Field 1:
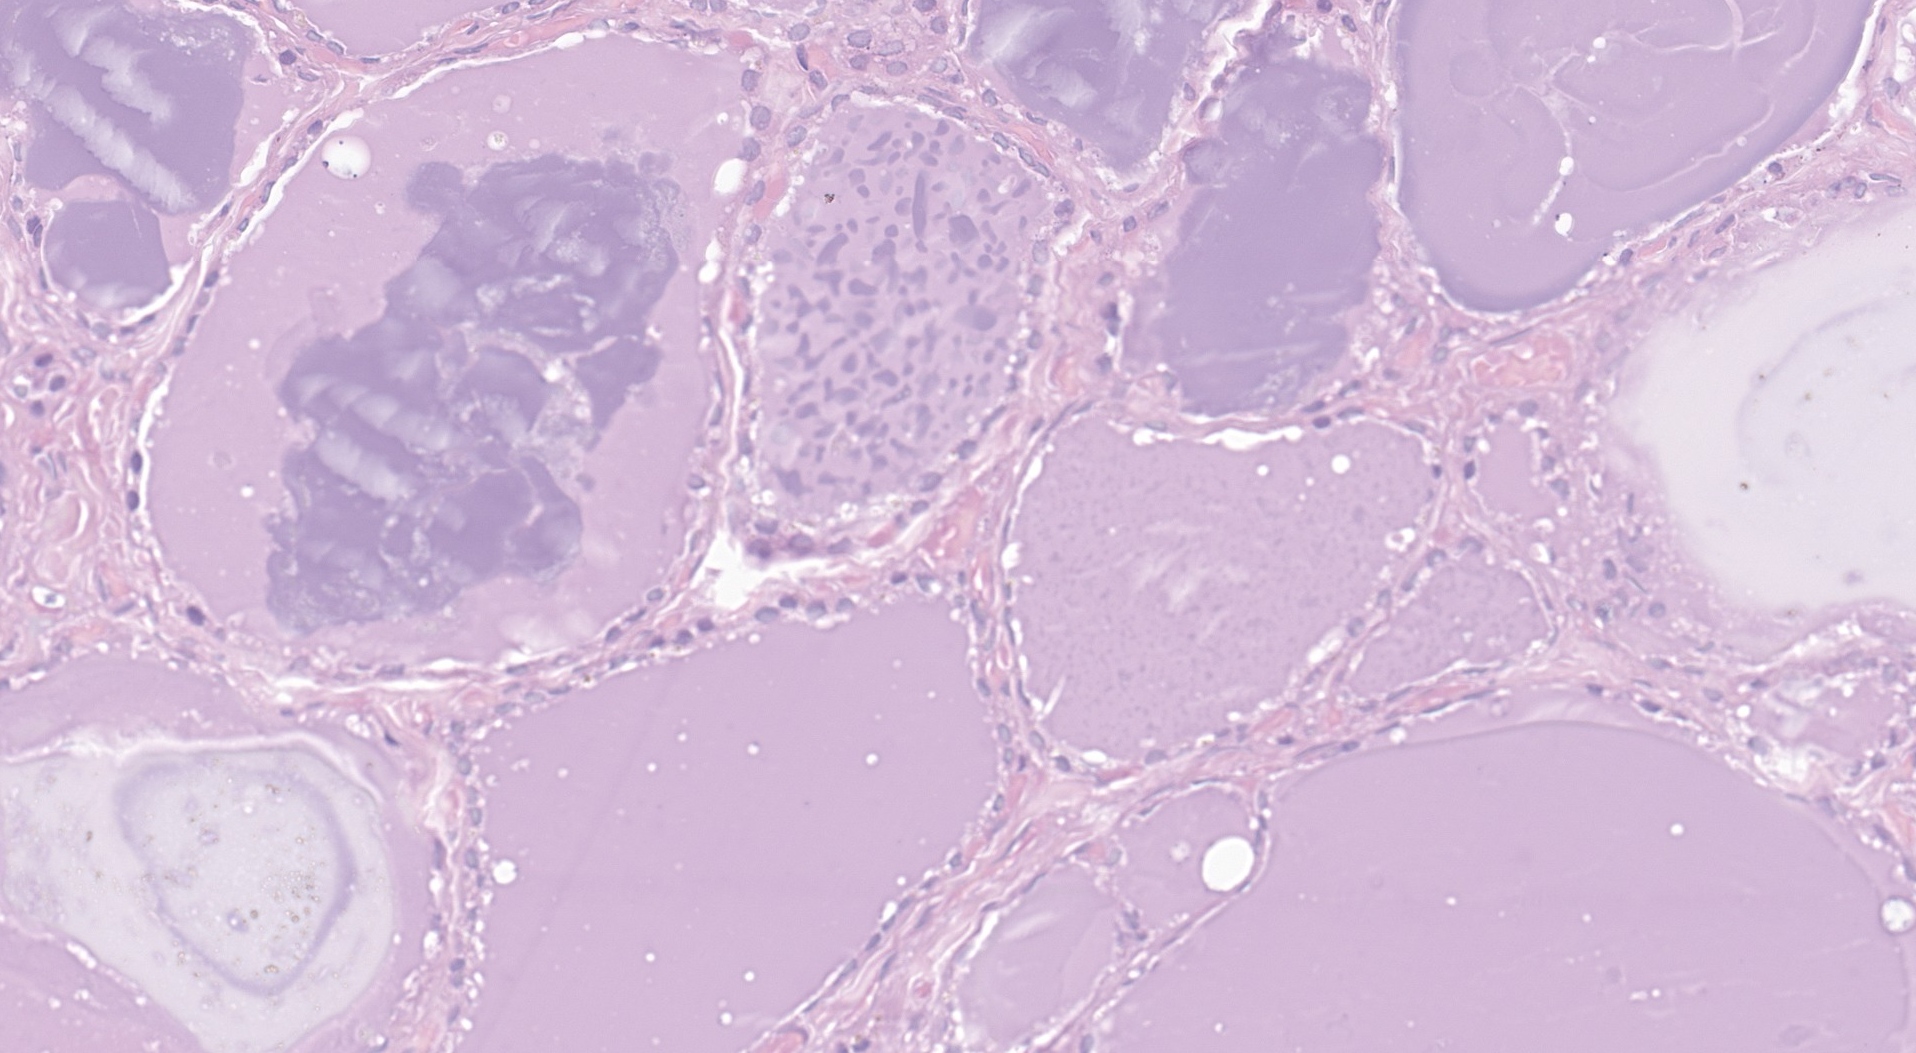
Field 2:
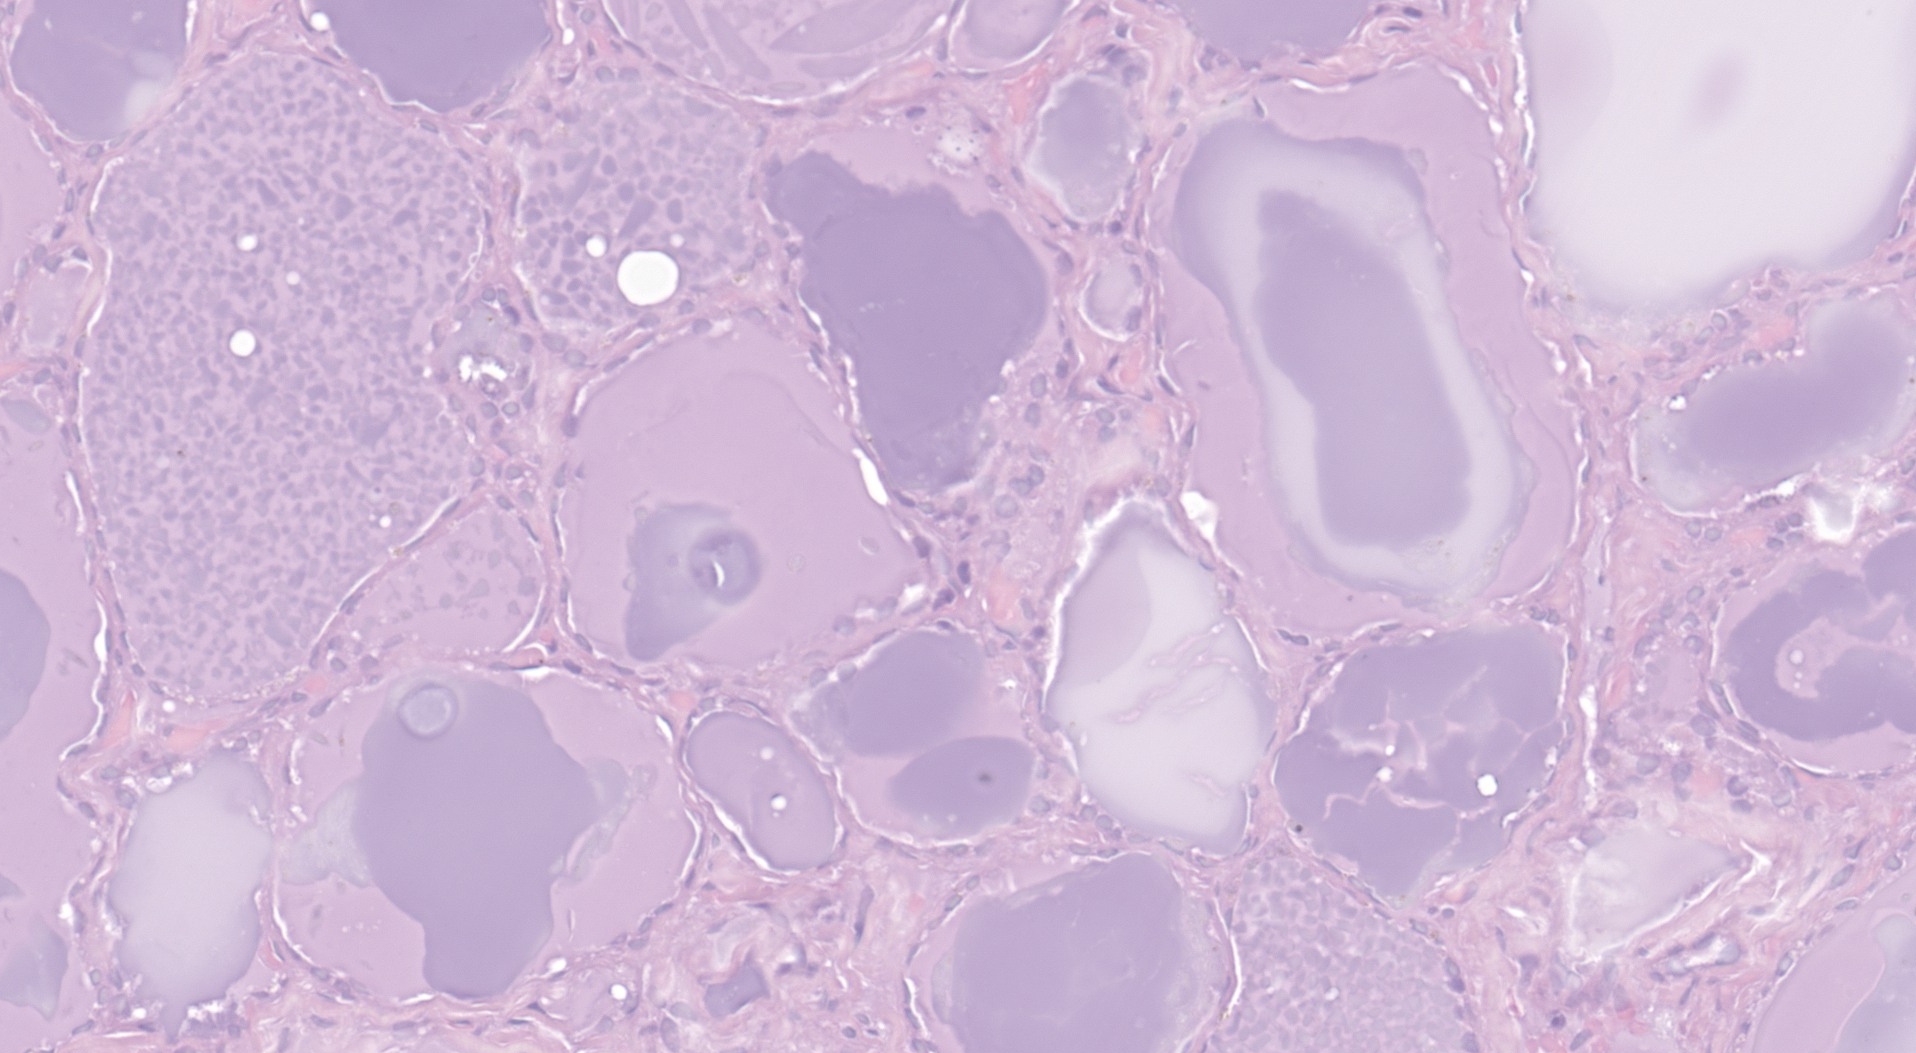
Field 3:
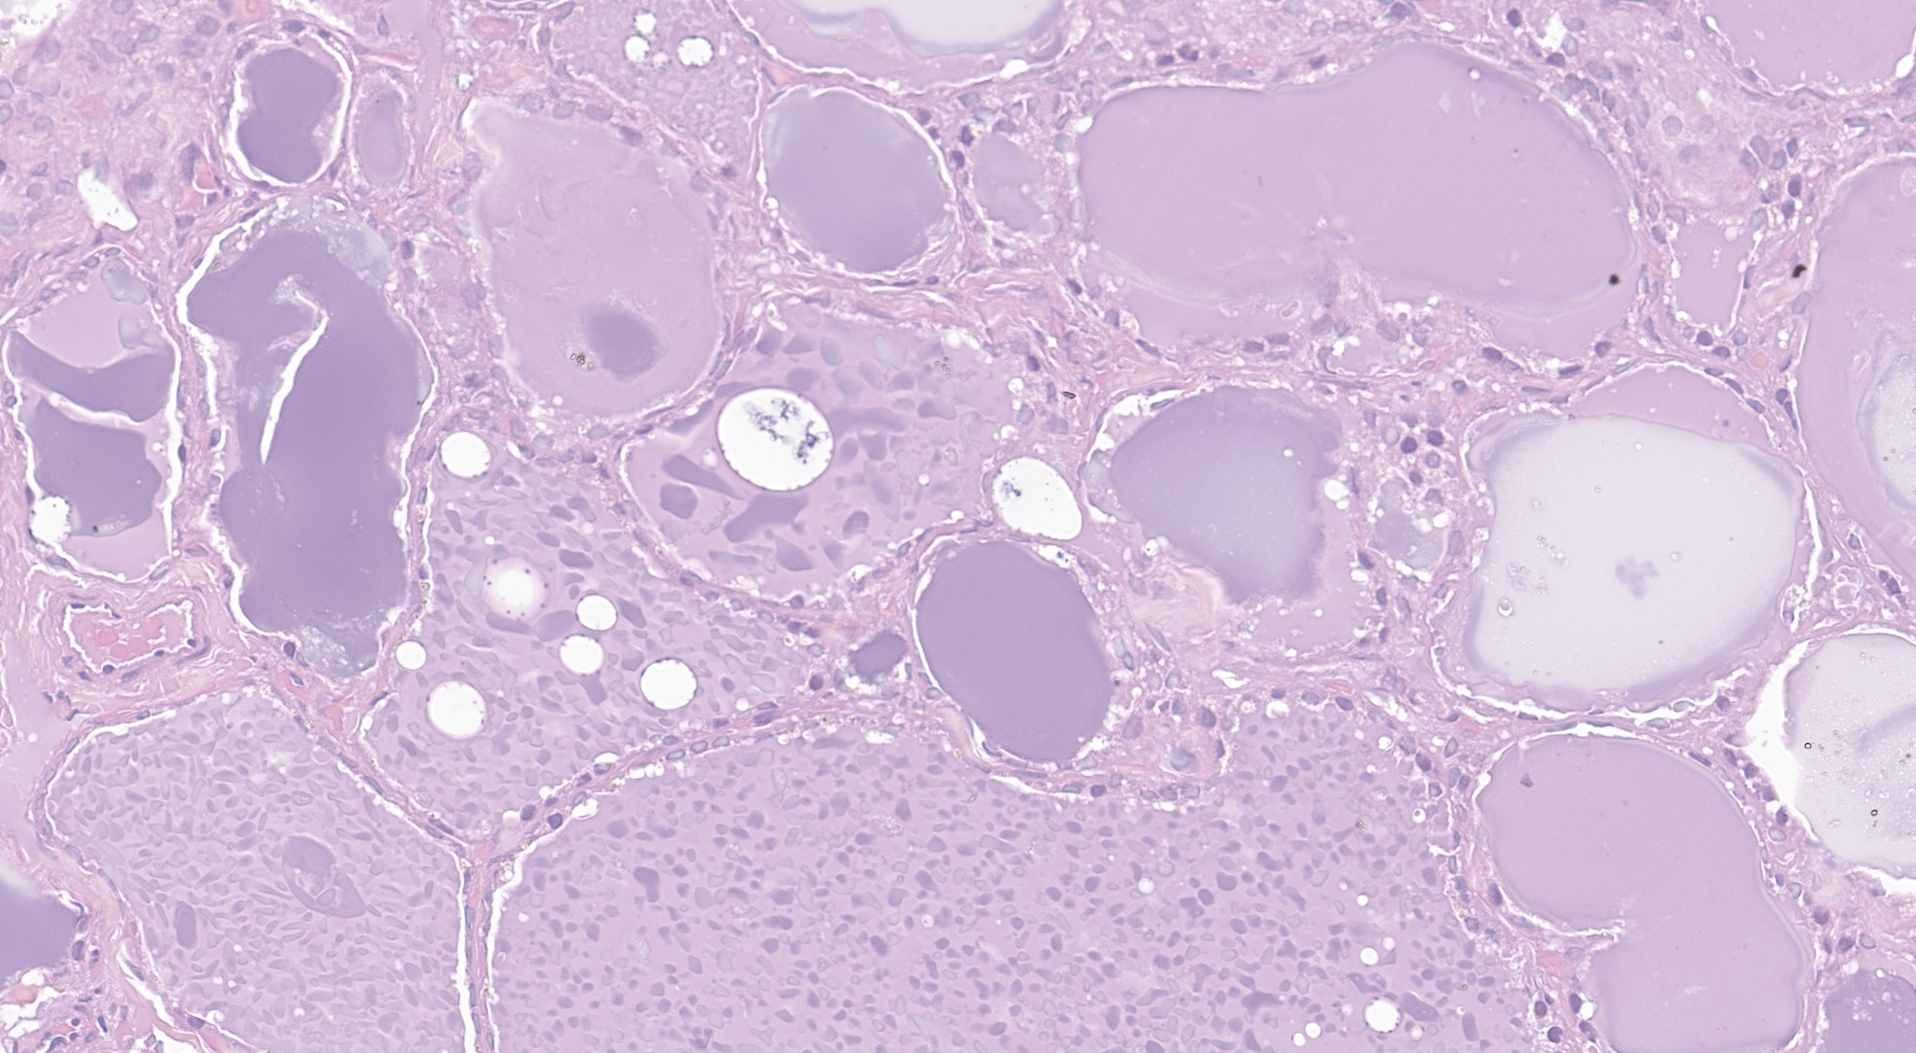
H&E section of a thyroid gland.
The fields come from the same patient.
Impression: no sign of papillary carcinoma.